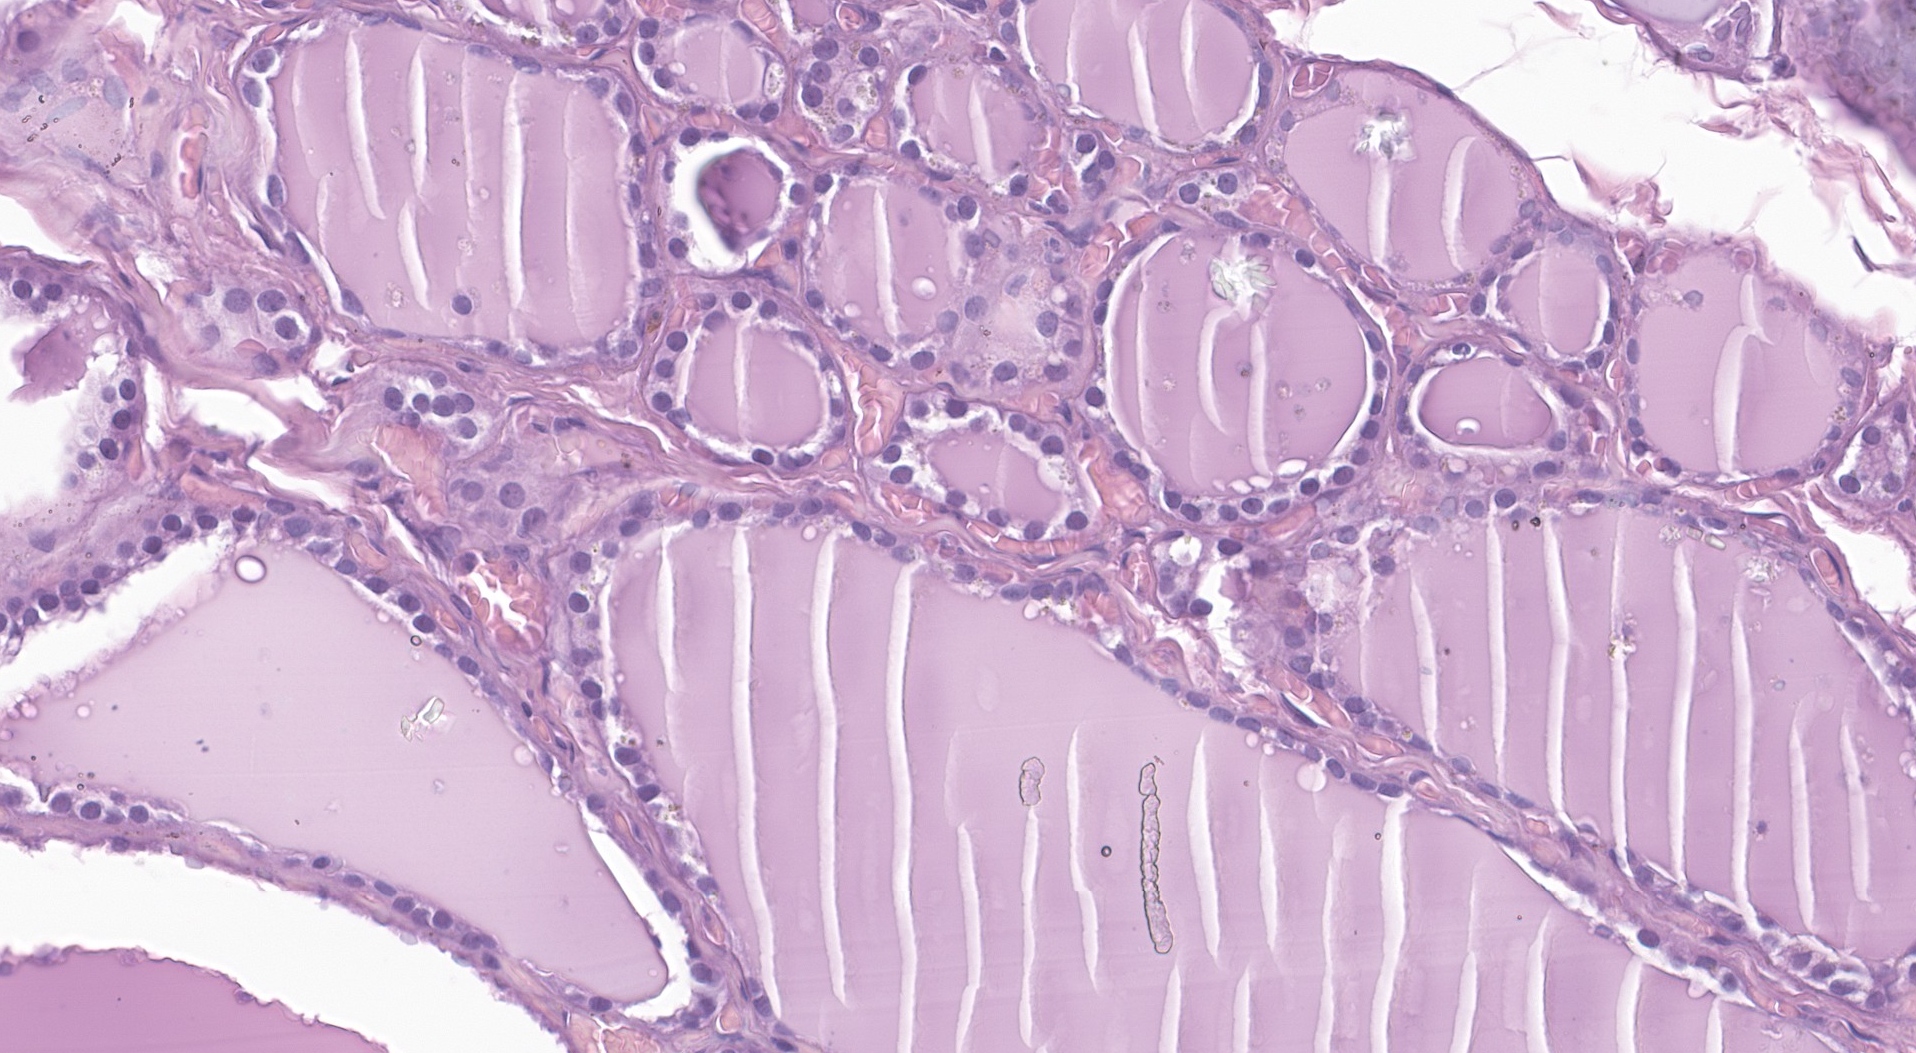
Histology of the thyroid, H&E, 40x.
This thyroid tissue does not look like papillary carcinoma.